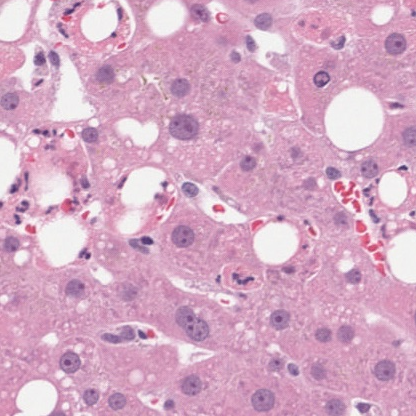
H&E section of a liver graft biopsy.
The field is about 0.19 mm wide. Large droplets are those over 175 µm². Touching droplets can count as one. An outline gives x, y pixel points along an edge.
Fat droplets take up about 11% of the tissue in this field, mostly large droplets by area: about 15 large droplets (about 10% of the tissue) and about 40 small droplets.
The 6 largest droplets:
26,382 19,389 15,397 14,406 19,415 50,415 59,400 58,390 57,392 52,385 40,379 33,379
70,217 61,216 53,218 44,227 41,234 41,247 48,259 57,266 65,266 74,260 82,250 86,241 85,228 78,221
160,170 152,167 143,167 136,170 128,178 122,190 122,200 133,208 140,209 145,207 166,182 166,175
269,221 261,225 255,233 254,247 256,252 265,259 272,262 281,263 289,259 294,254 298,245 298,238 297,242 295,230 289,224 280,221
352,86 342,90 330,102 326,115 326,132 328,138 337,146 359,150 370,145 381,132 384,112 380,99 371,90
402,231 392,240 390,244 388,255 389,267 392,273 399,279 406,282 415,283 415,233 410,231